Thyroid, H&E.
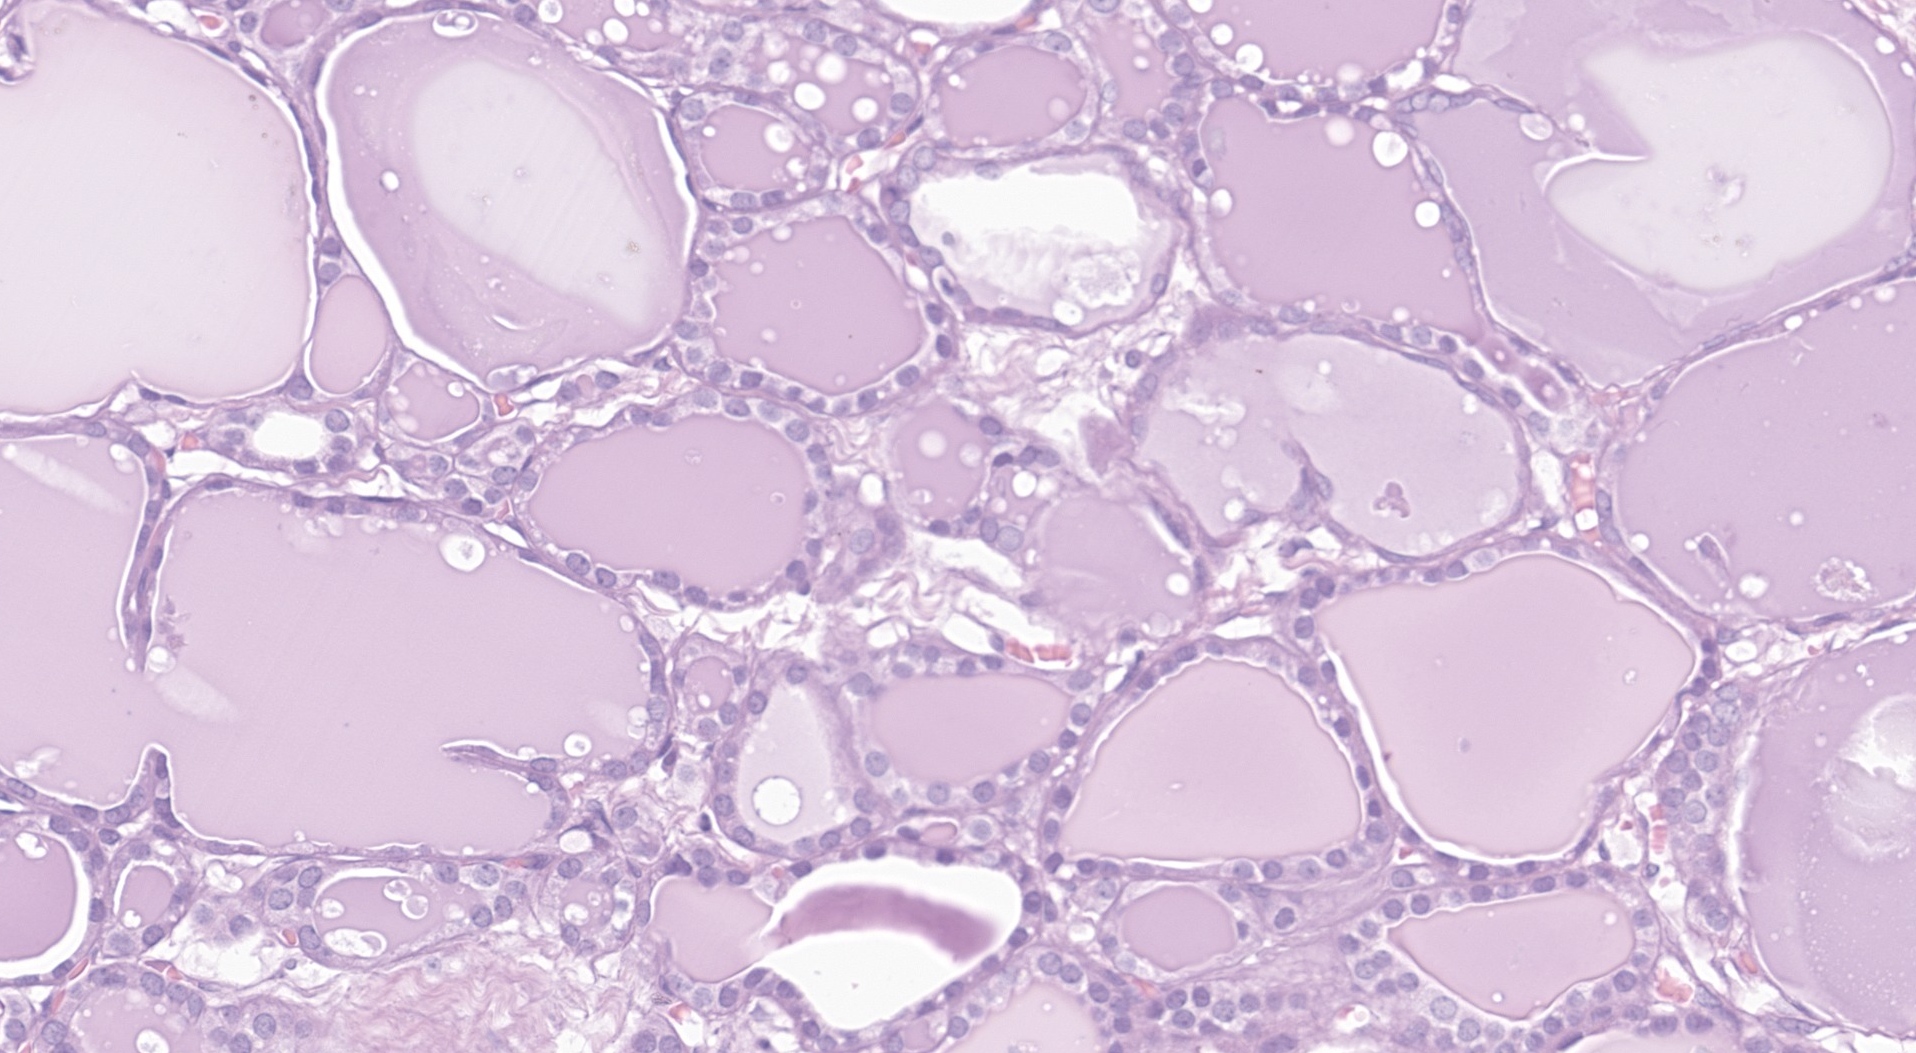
Microscopy: thyroid tissue without features of papillary carcinoma.